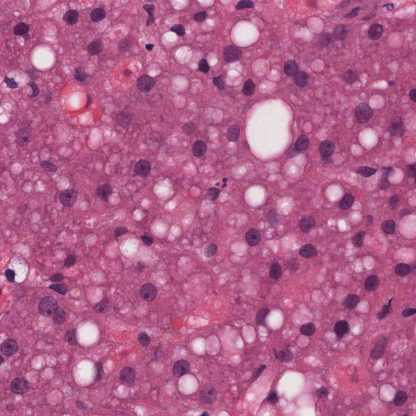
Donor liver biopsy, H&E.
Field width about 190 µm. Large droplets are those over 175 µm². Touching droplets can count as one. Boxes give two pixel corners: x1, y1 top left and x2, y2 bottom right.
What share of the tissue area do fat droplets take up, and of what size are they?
About 9%.
Mostly small droplets by area: 2 large fat droplets (about 1.7% of the tissue) and about 75 small fat droplets.
The large fat droplets:
x1=216 y1=325 x2=255 y2=357
x1=250 y1=102 x2=292 y2=158